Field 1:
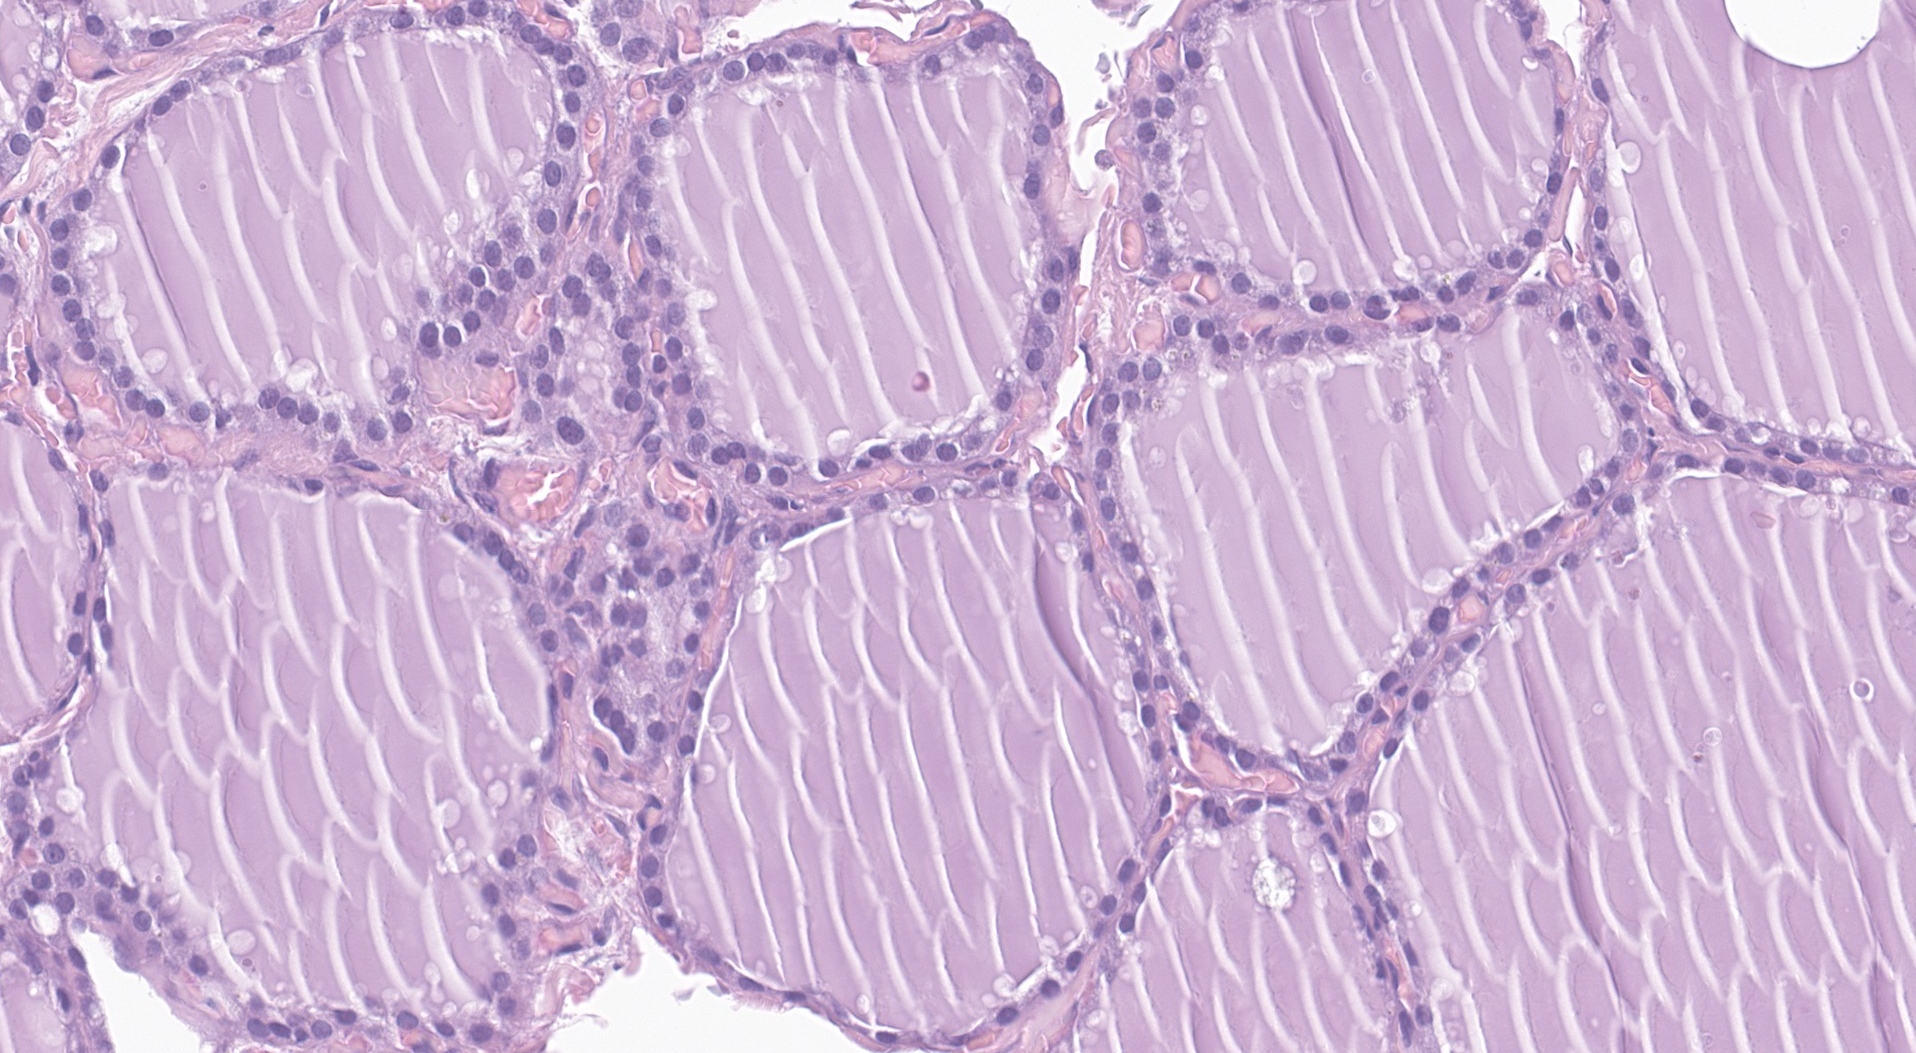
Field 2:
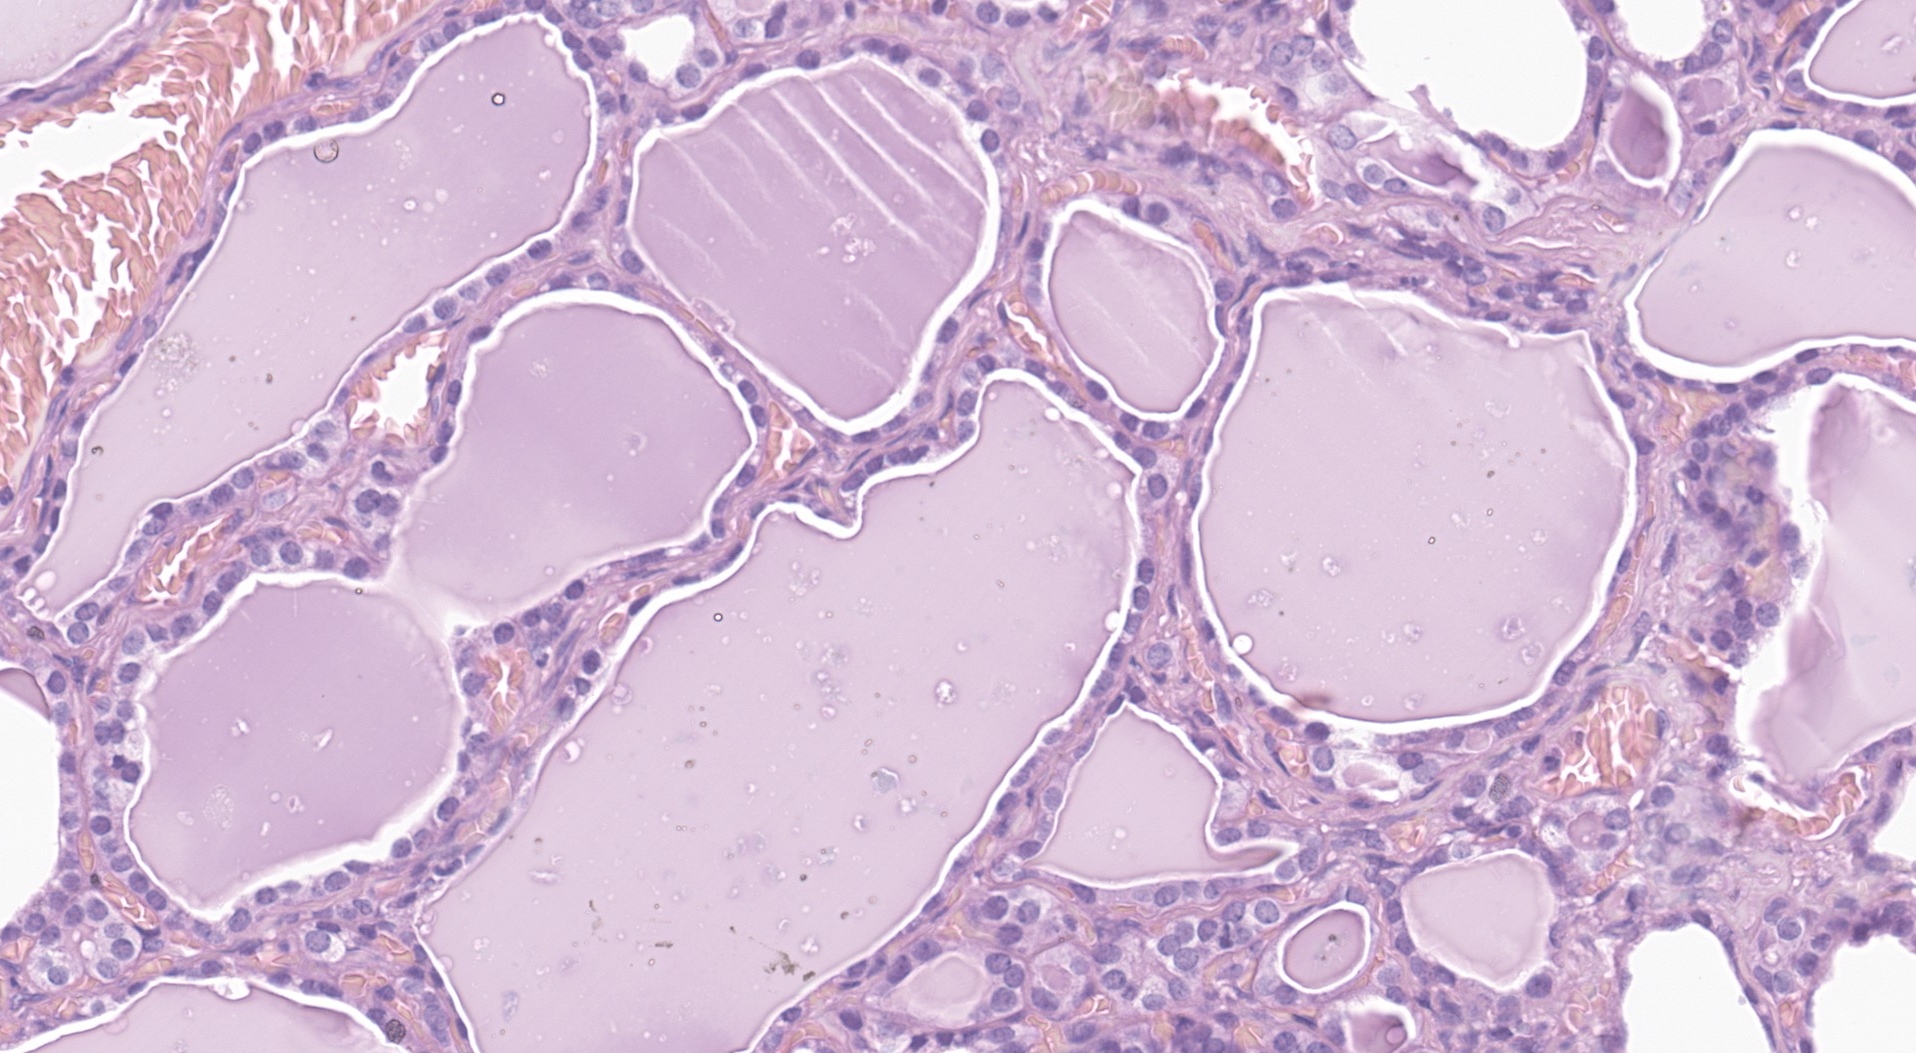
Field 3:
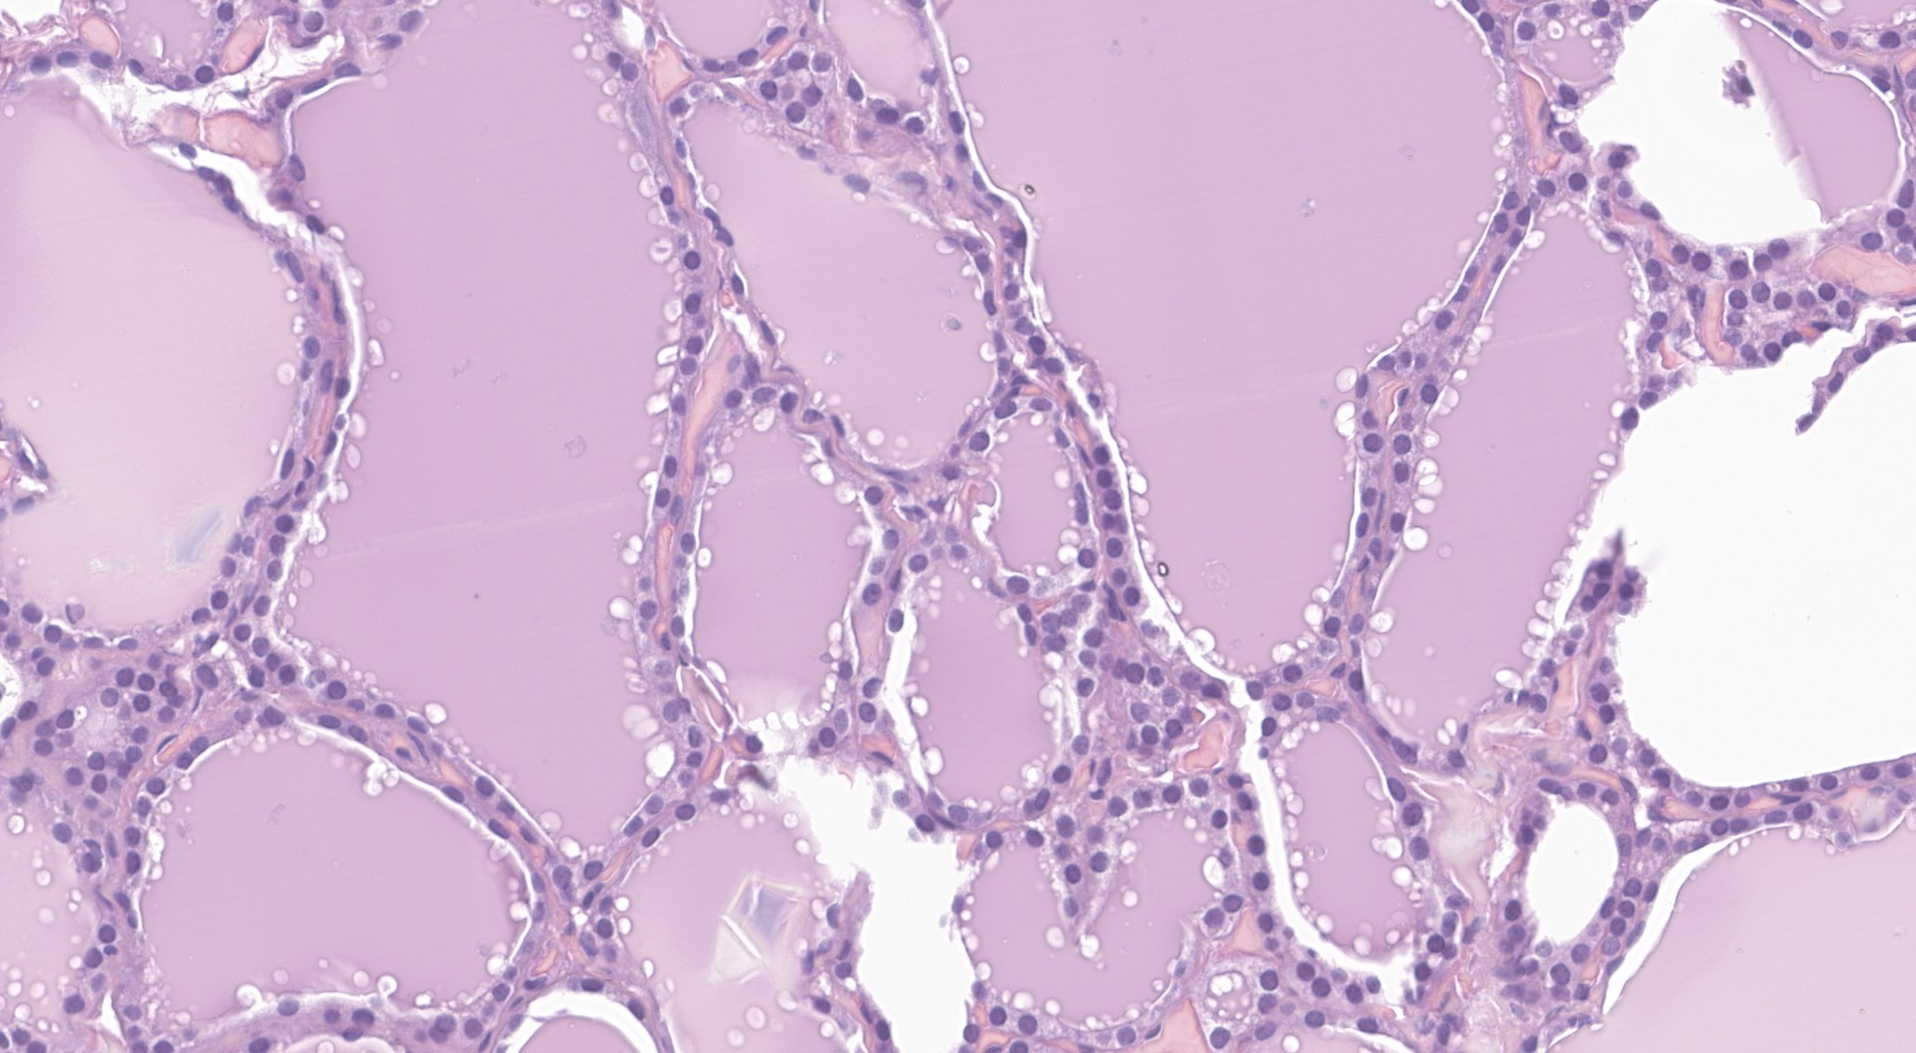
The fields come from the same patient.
Thyroid, H&E.
Field 1: thyroid tissue without features of papillary carcinoma.
Field 2: thyroid tissue without features of papillary carcinoma.
Field 3: thyroid tissue without features of papillary carcinoma.